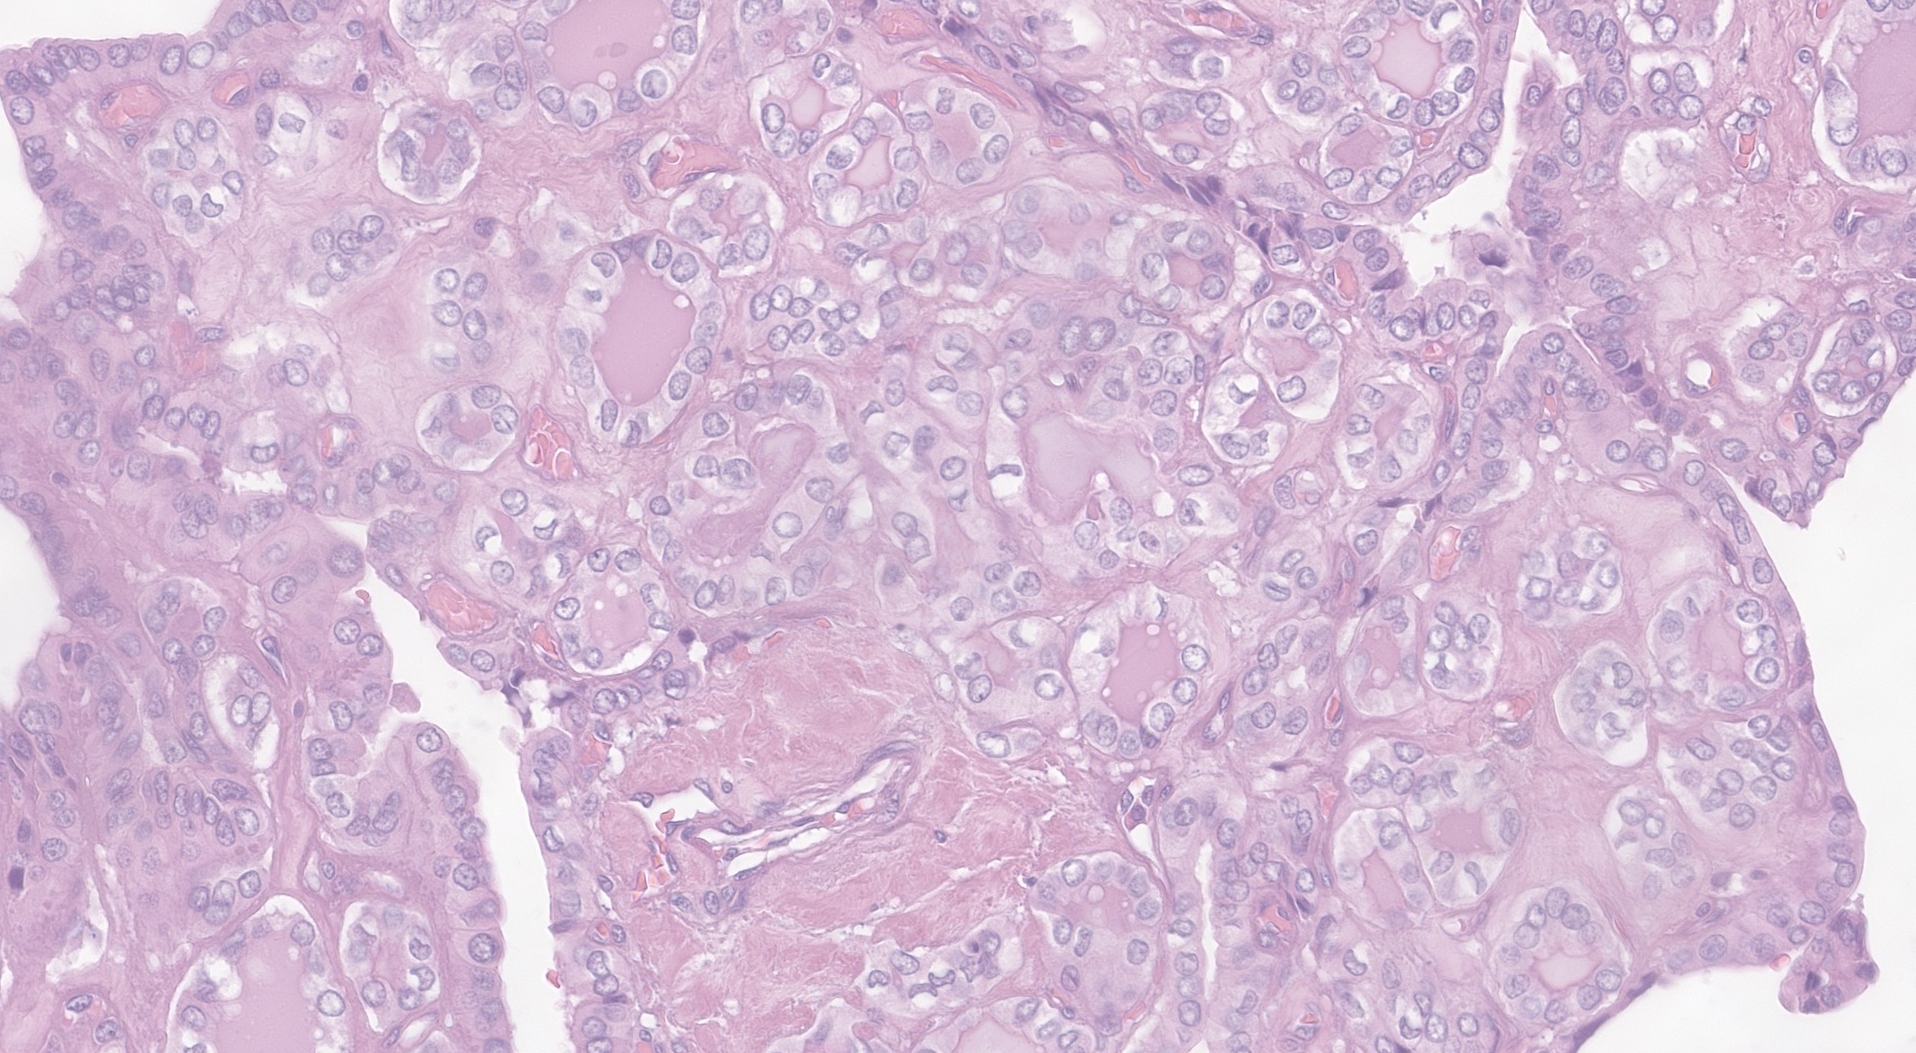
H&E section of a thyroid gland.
The tissue shows features of papillary thyroid carcinoma.